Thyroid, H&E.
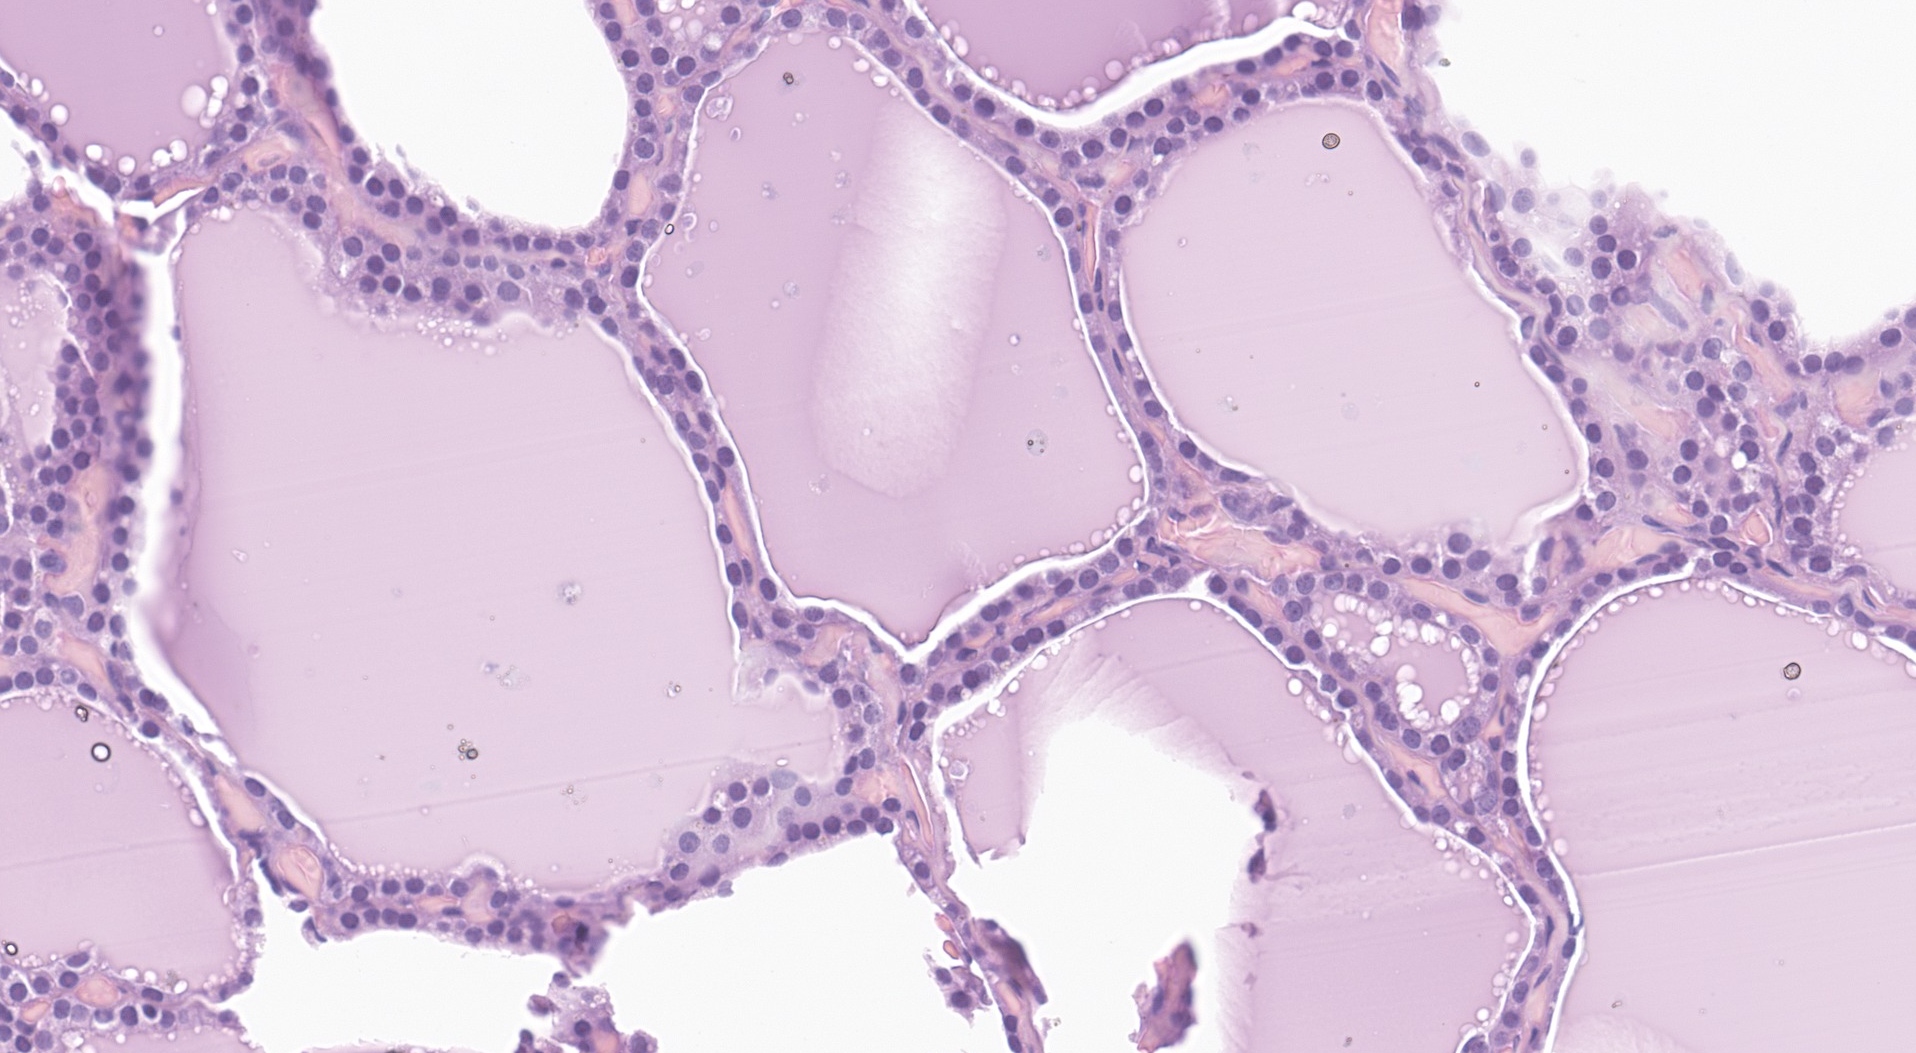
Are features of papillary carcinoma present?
No. There are no features of papillary thyroid carcinoma.